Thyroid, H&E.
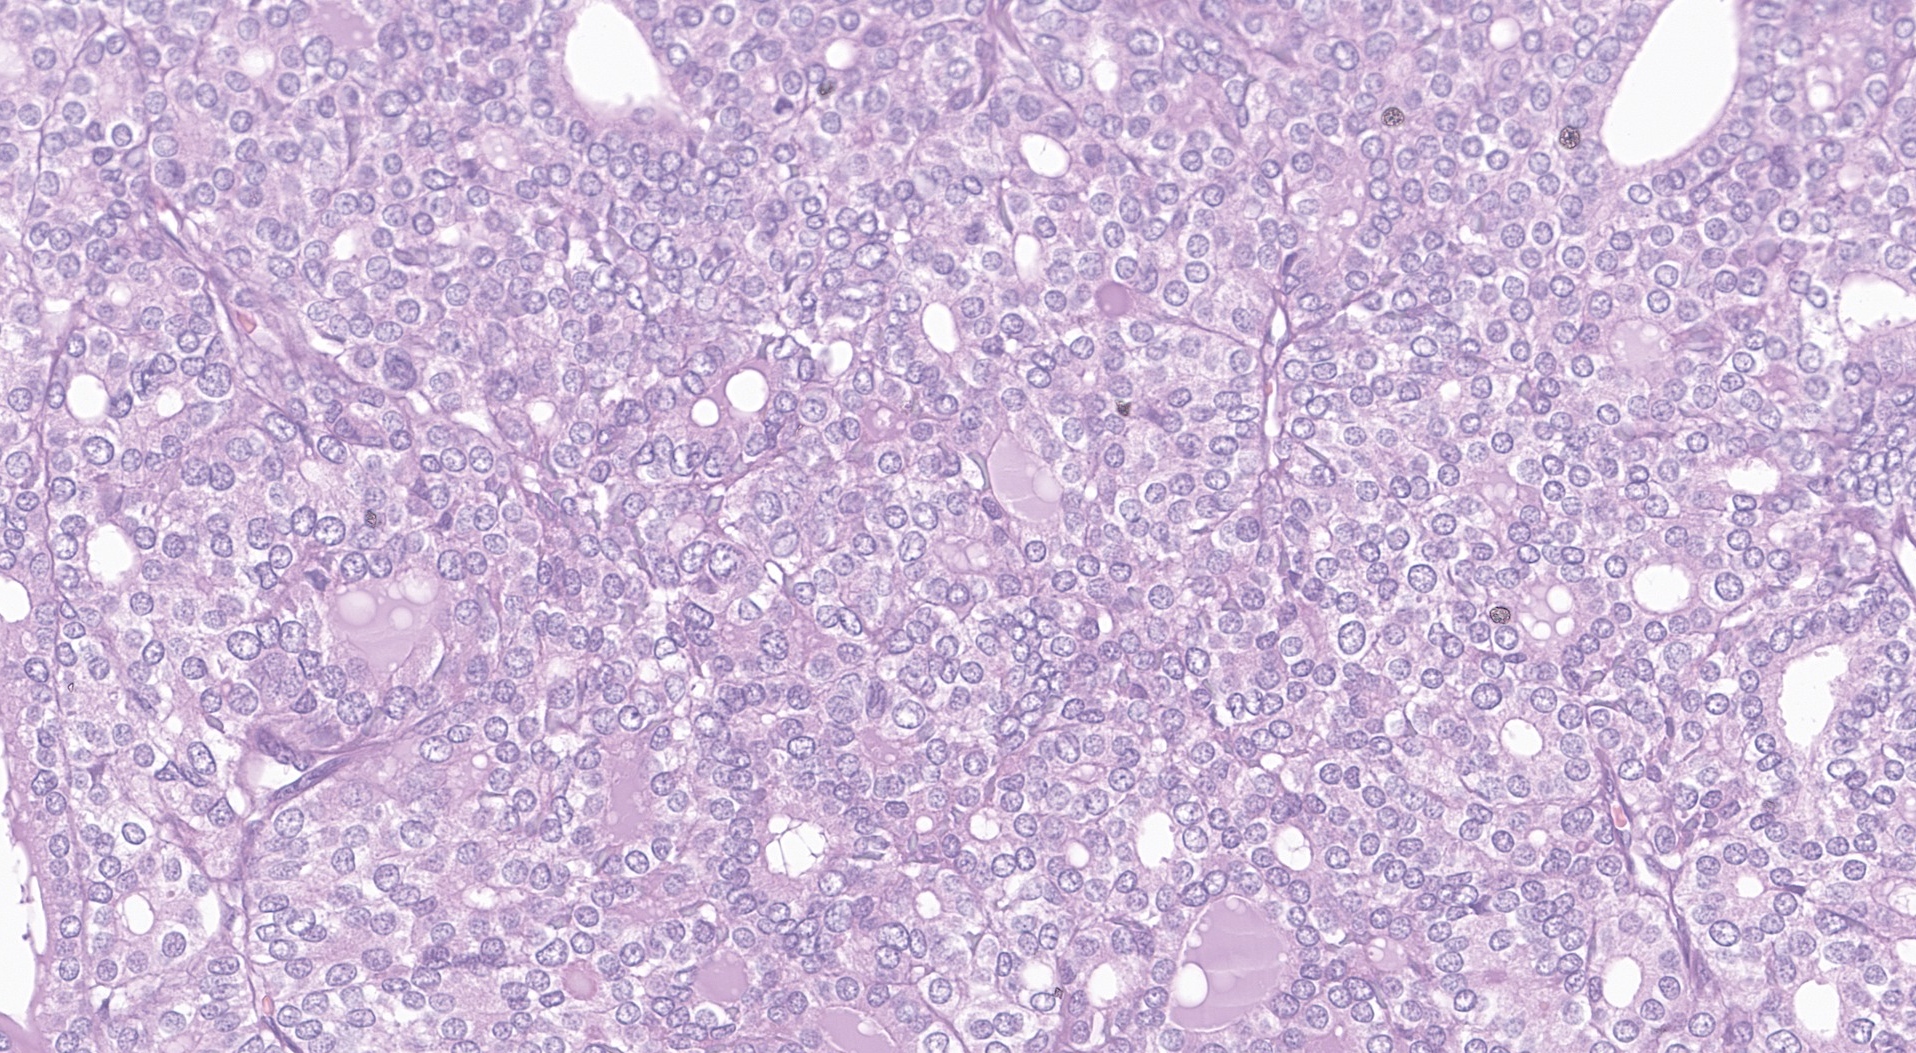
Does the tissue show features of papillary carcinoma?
Yes. The findings are consistent with papillary carcinoma of the thyroid.